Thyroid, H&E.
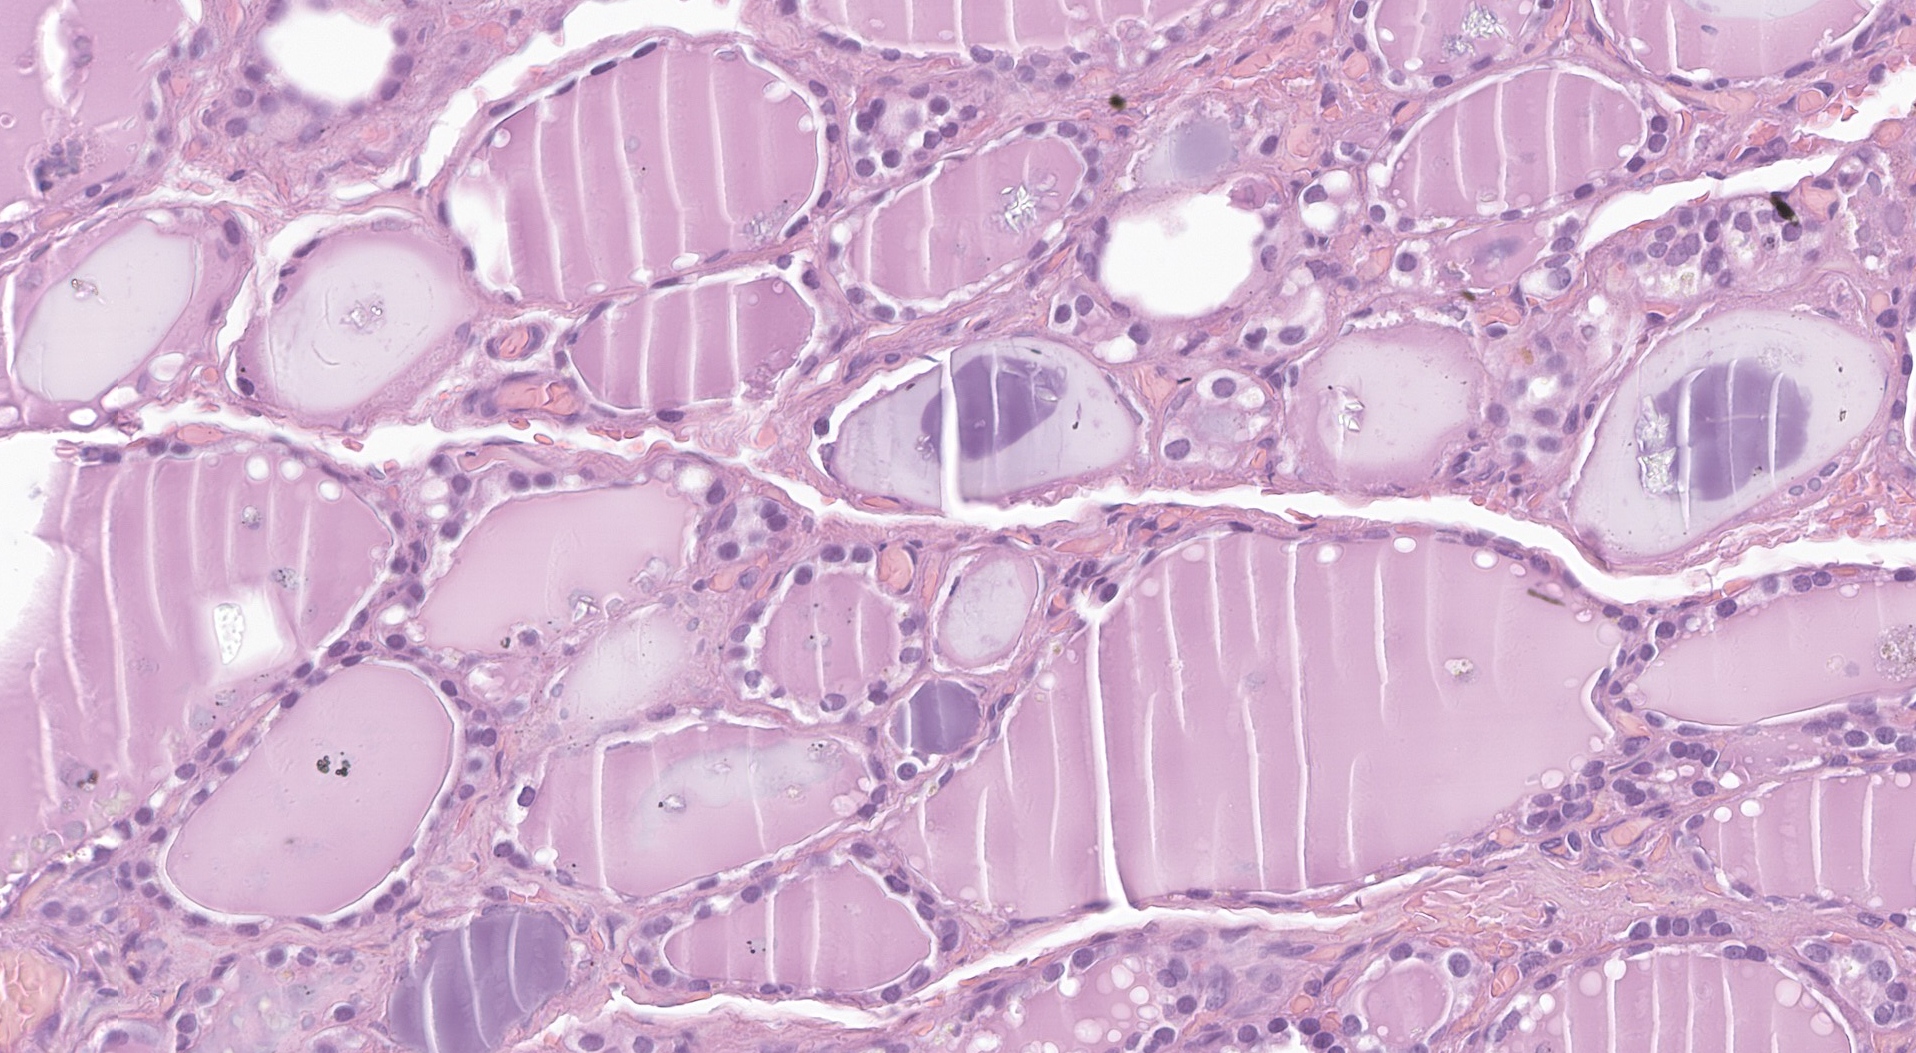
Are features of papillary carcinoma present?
No. Features of papillary thyroid carcinoma are not seen.